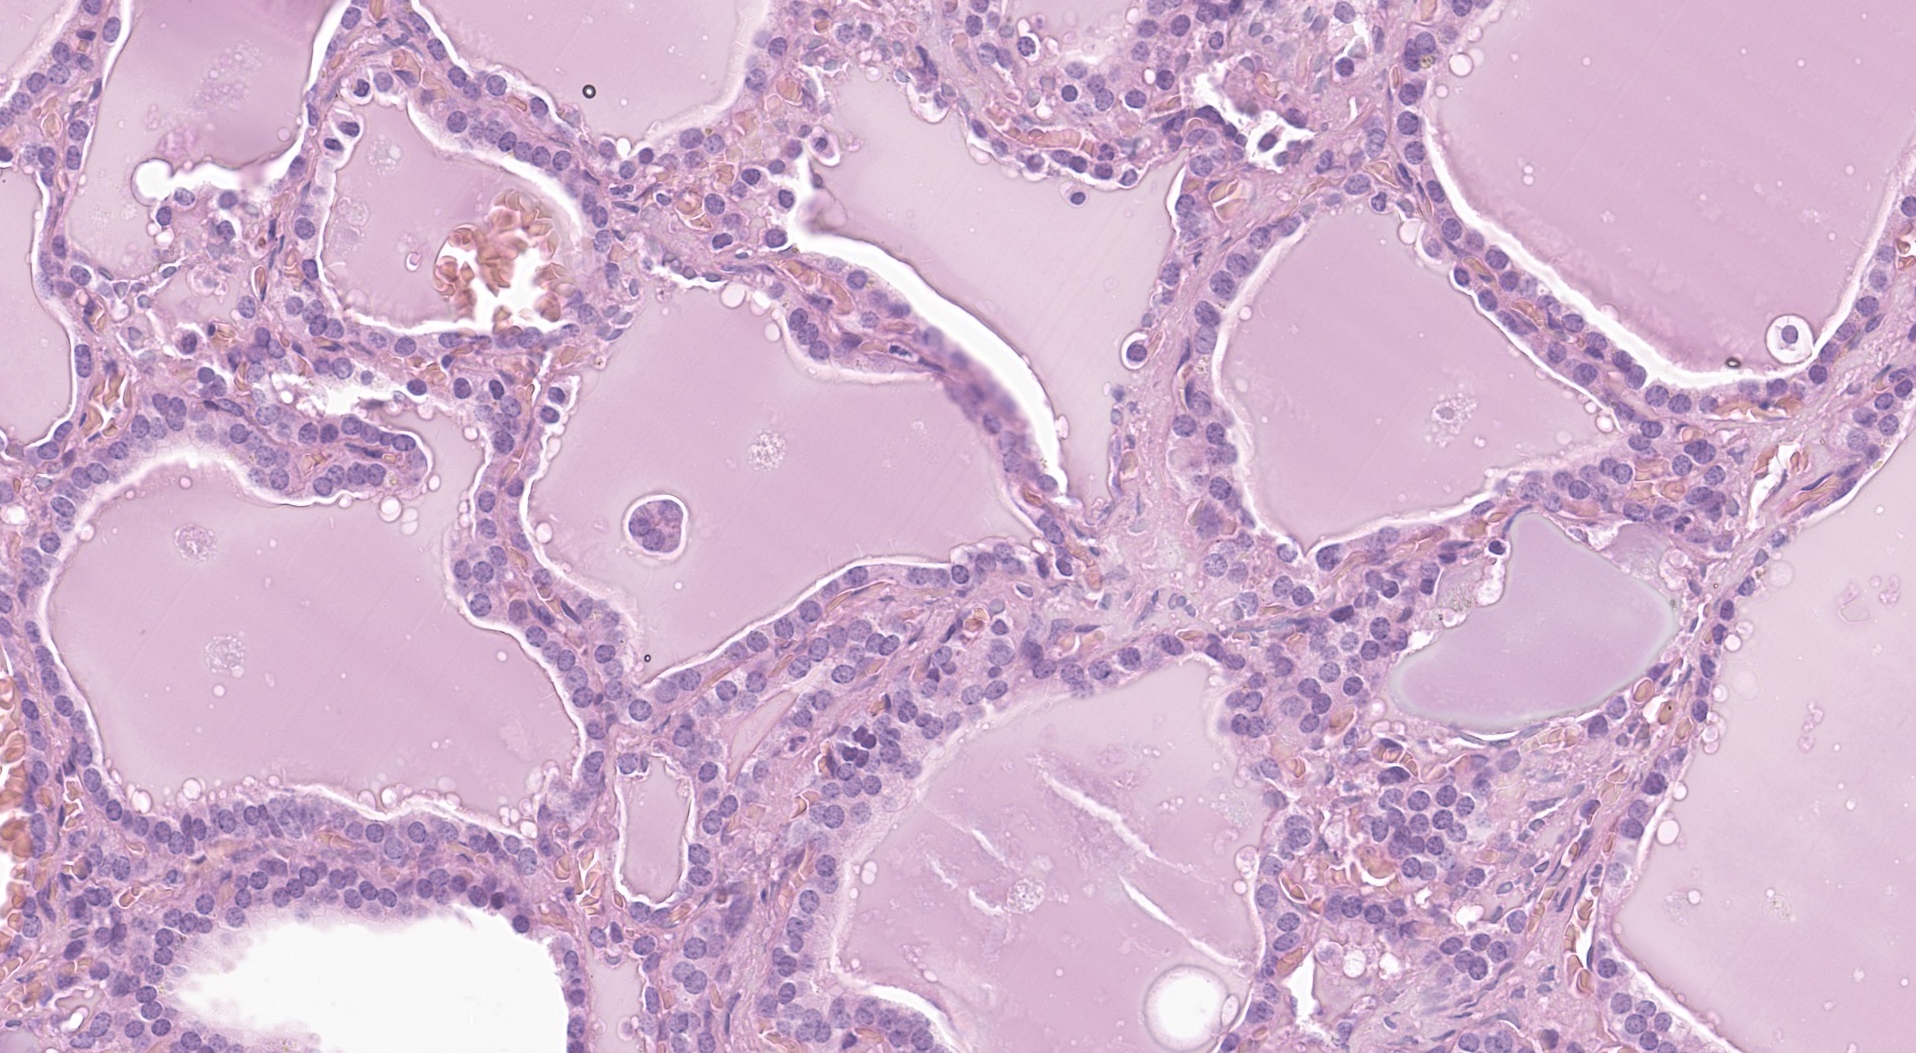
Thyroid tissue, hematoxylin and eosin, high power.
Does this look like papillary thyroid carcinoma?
No. This thyroid tissue does not look like papillary carcinoma.